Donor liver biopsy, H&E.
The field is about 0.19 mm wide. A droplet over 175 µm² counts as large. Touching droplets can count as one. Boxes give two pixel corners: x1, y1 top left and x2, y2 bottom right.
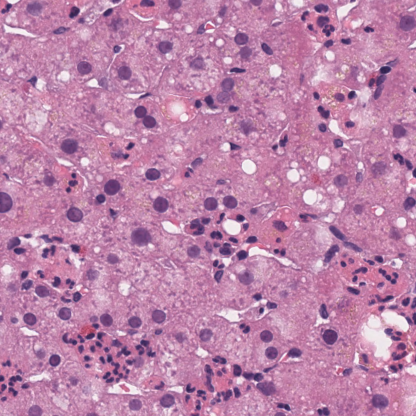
Fat droplets take up about 1.2% of the tissue in this field, only small droplets, about 20 in all.